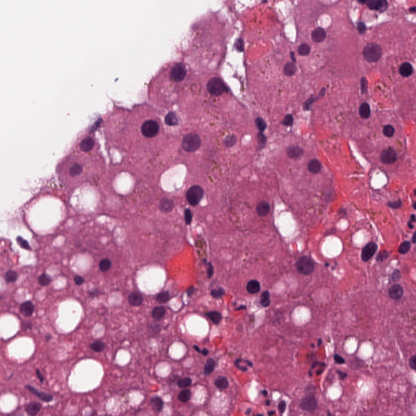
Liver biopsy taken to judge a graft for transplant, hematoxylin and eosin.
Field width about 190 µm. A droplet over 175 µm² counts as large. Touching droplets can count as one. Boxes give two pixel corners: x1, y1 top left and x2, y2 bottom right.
Steatosis: about 7% of the tissue area
Pattern: mostly small droplets by area
Droplets: 2 large droplets (about 1.4% of the tissue) and about 40 small droplets
Large droplets:
x1=23 y1=197 x2=61 y2=234
x1=69 y1=358 x2=100 y2=394